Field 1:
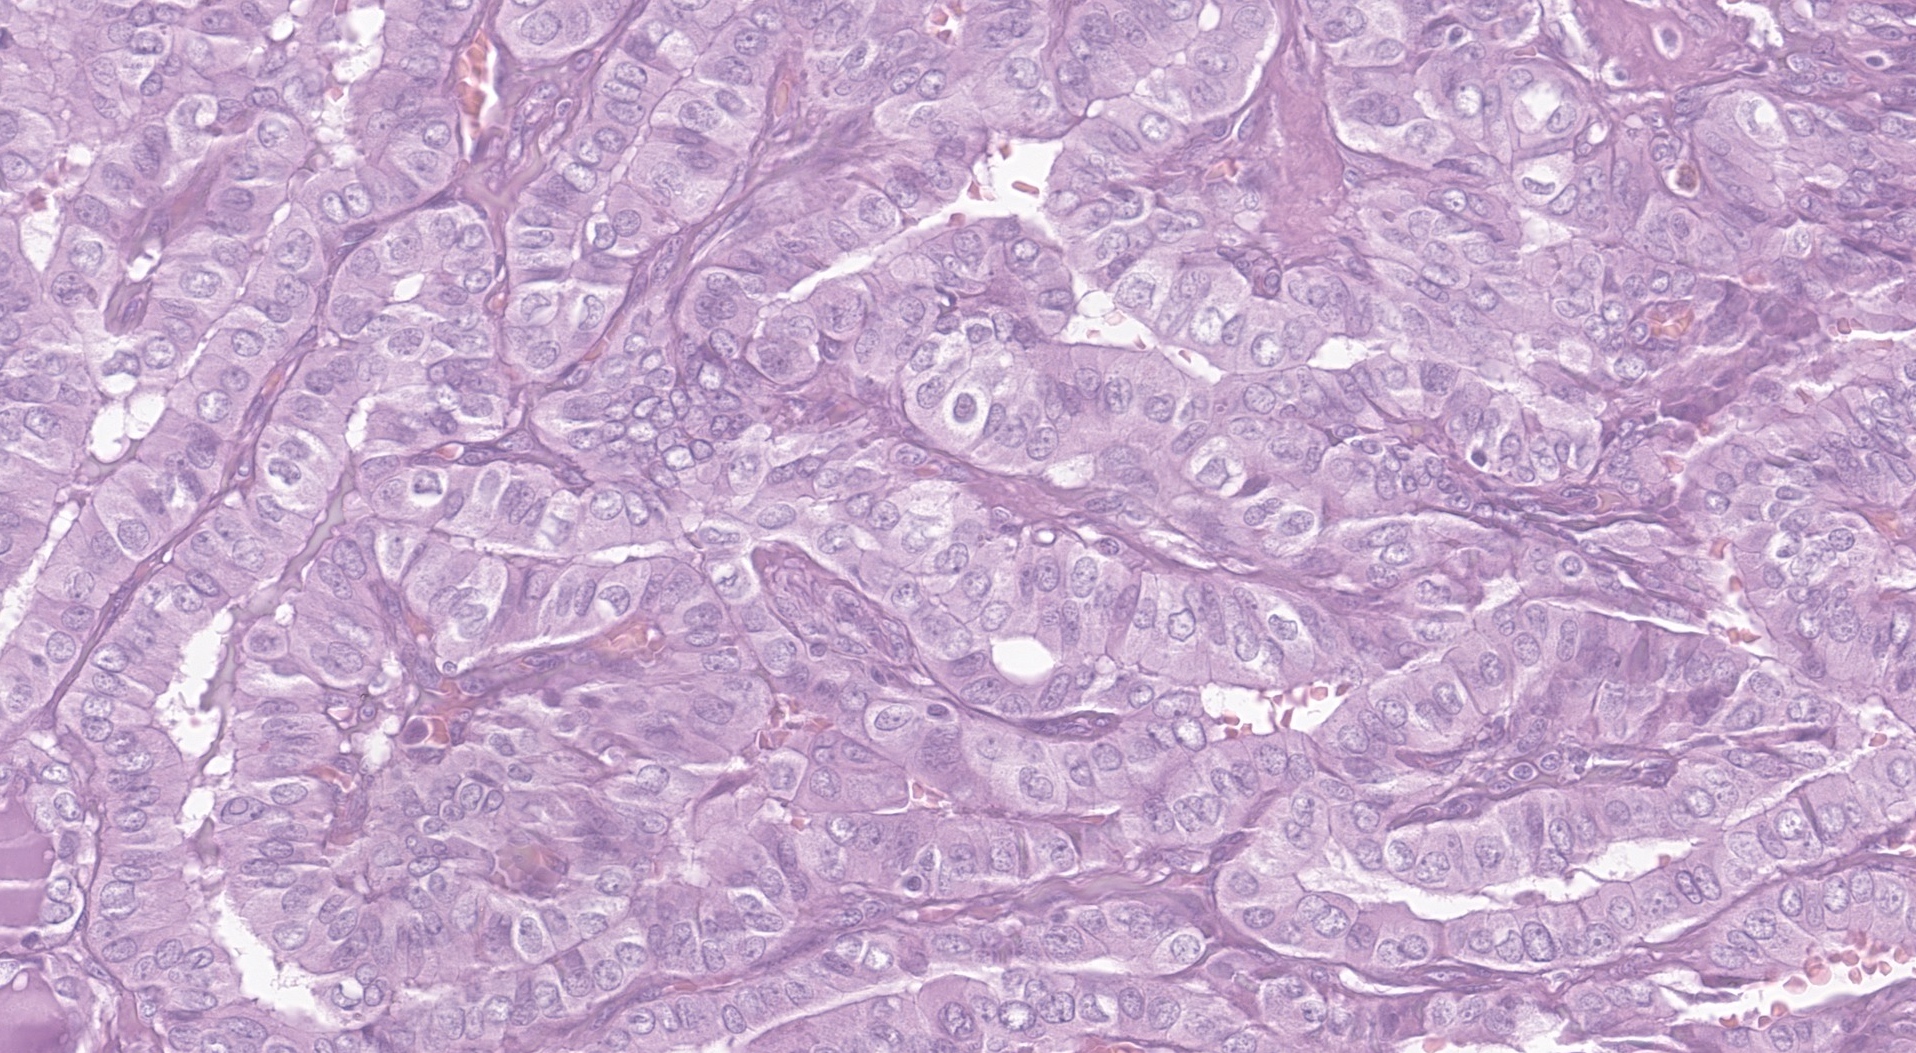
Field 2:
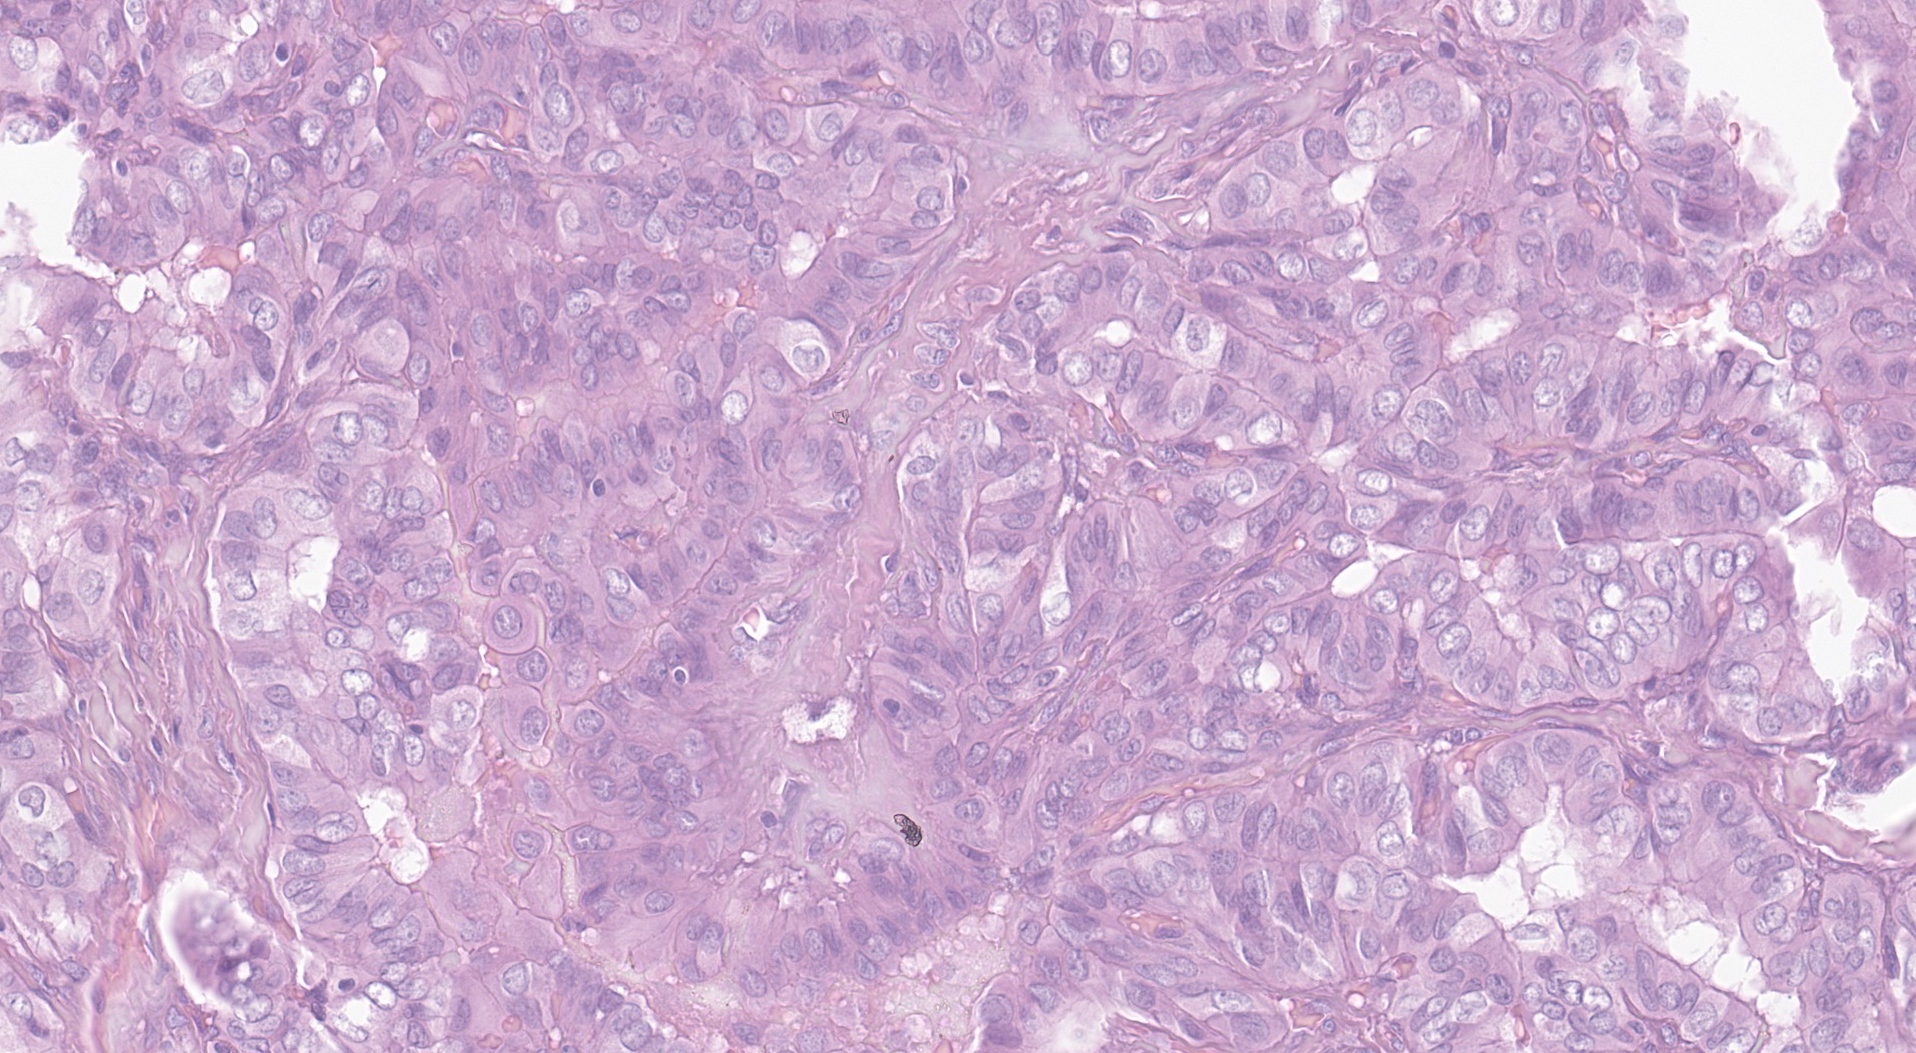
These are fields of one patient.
H&E section of a thyroid gland.
The findings are consistent with papillary carcinoma of the thyroid.